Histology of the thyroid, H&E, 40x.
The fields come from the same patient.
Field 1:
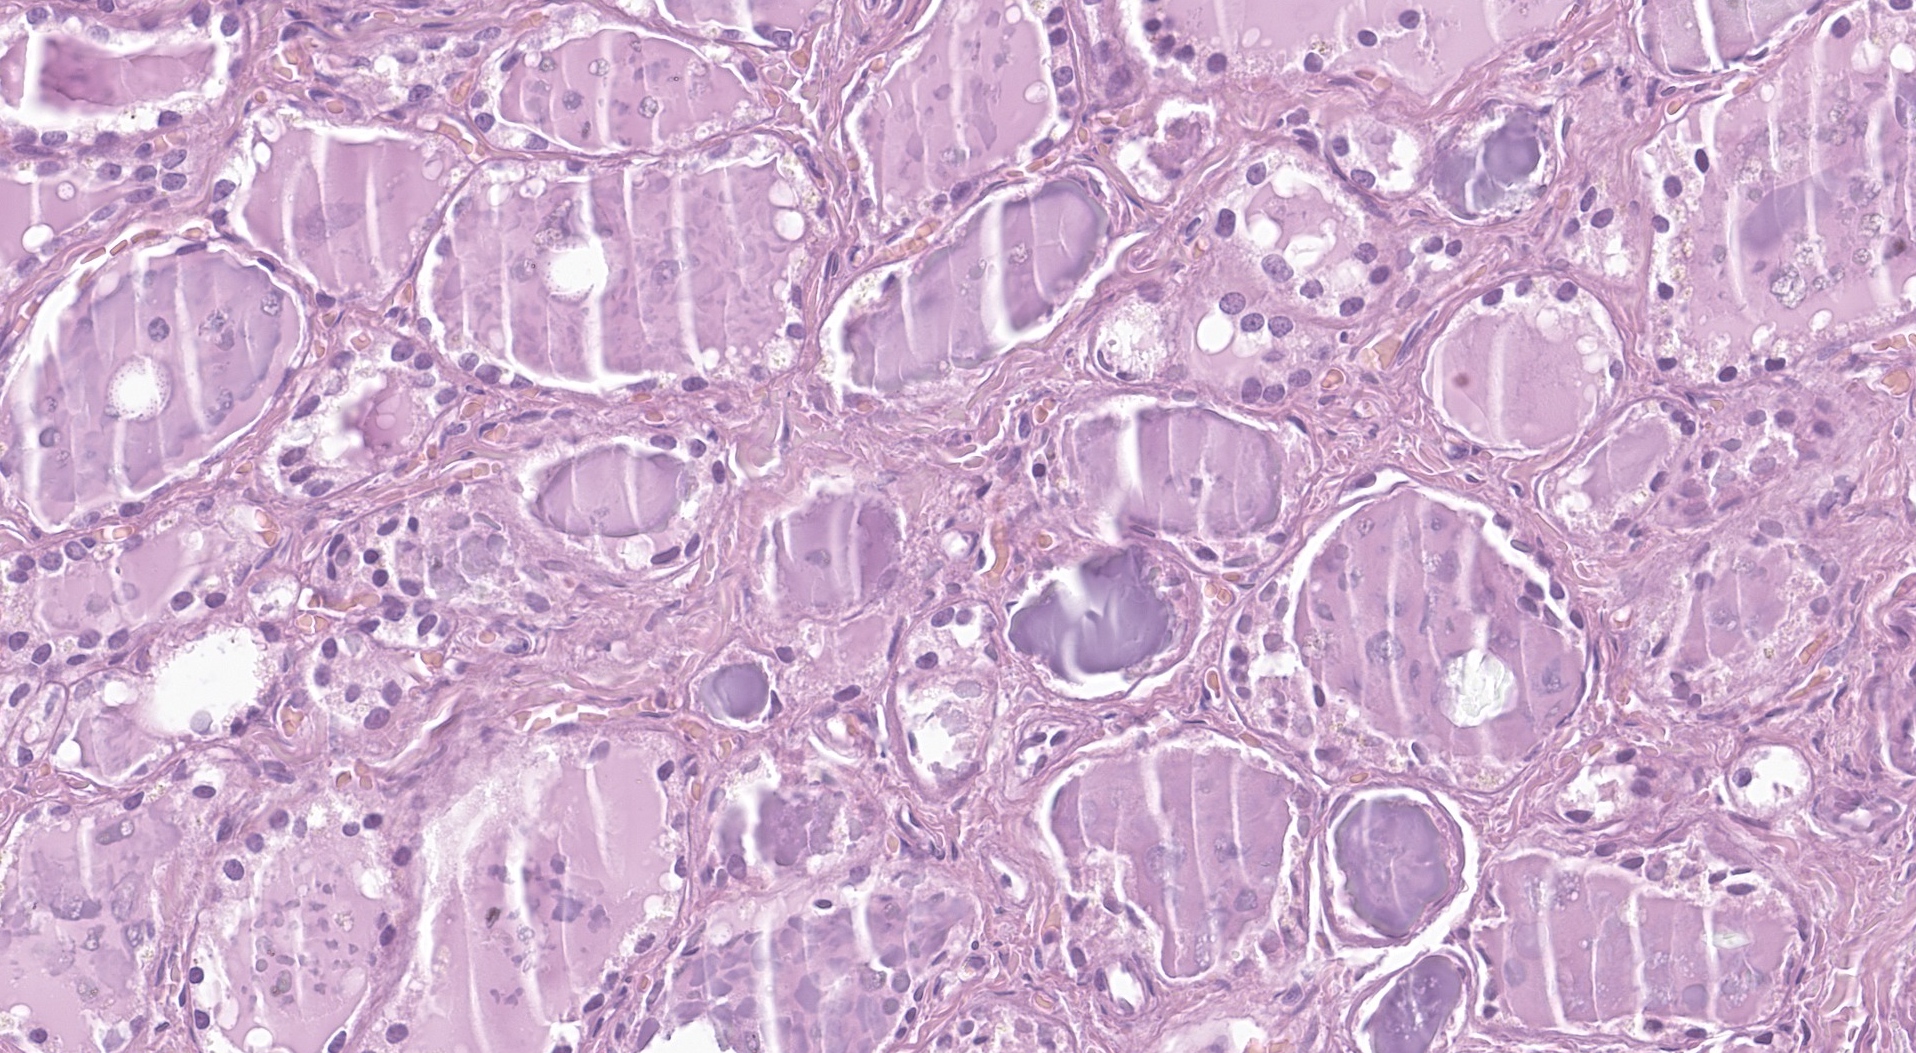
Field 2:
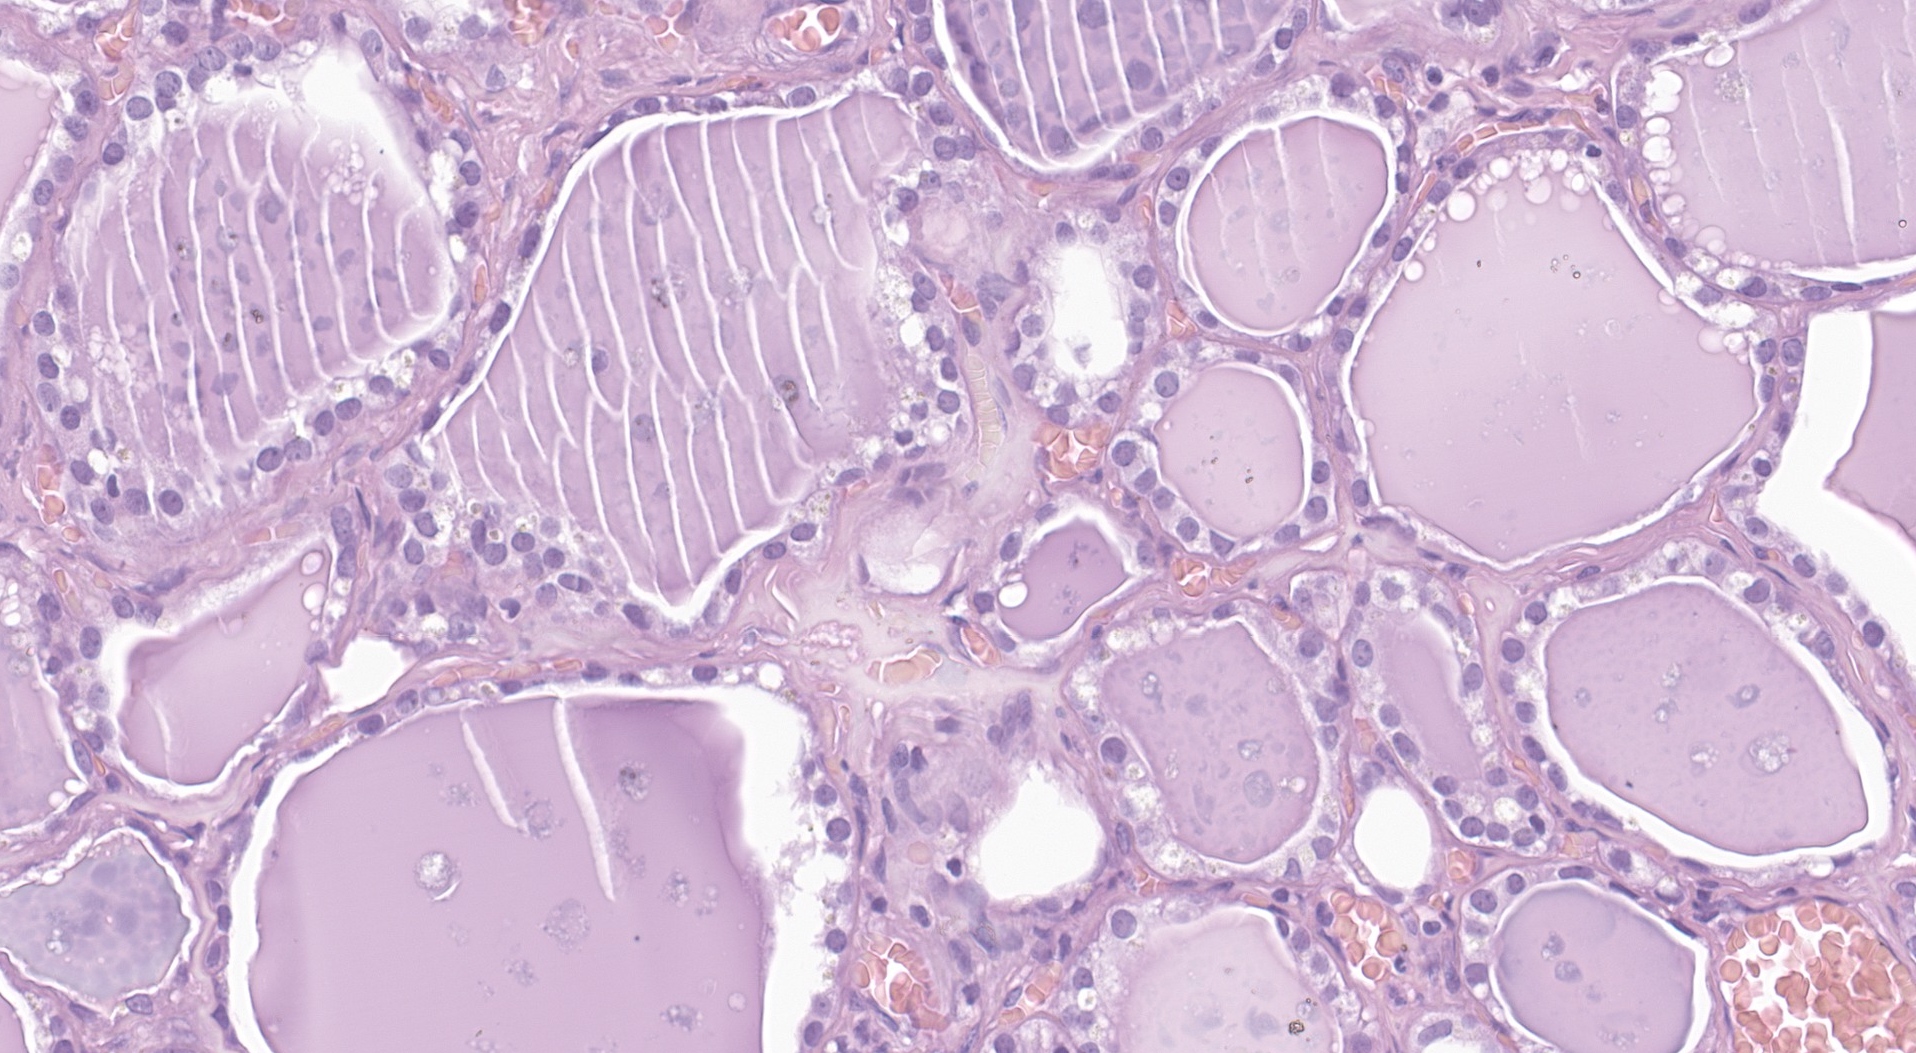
Findings: no sign of papillary carcinoma.